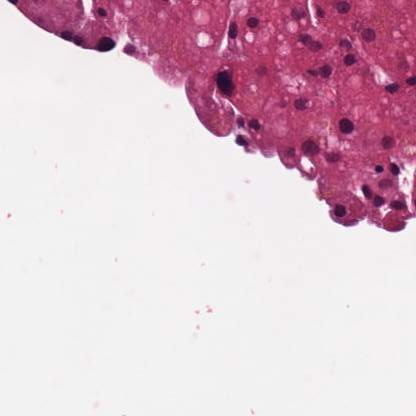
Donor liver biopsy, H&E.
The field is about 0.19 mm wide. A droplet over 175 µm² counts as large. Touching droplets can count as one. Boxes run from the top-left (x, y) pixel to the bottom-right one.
Steatosis: about 0.9% of the tissue area
Pattern: only small droplets
Droplets: 9 small droplets